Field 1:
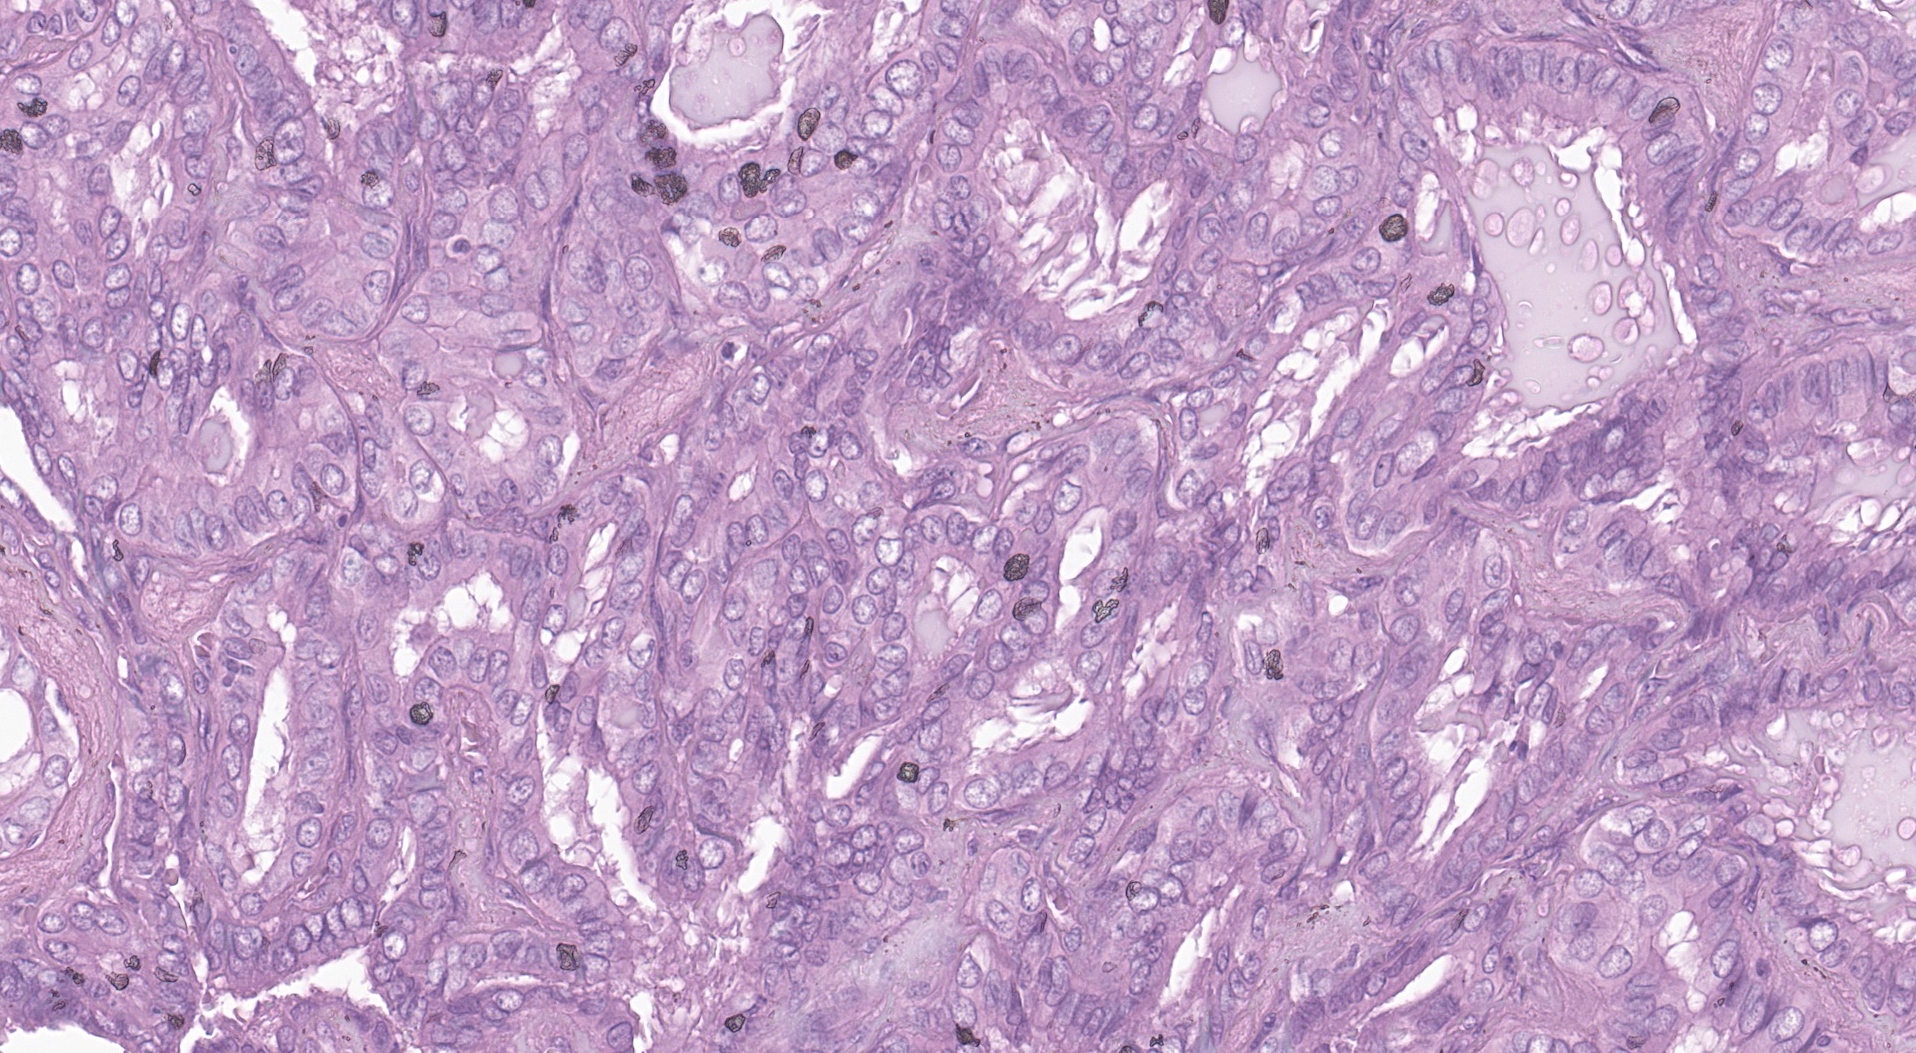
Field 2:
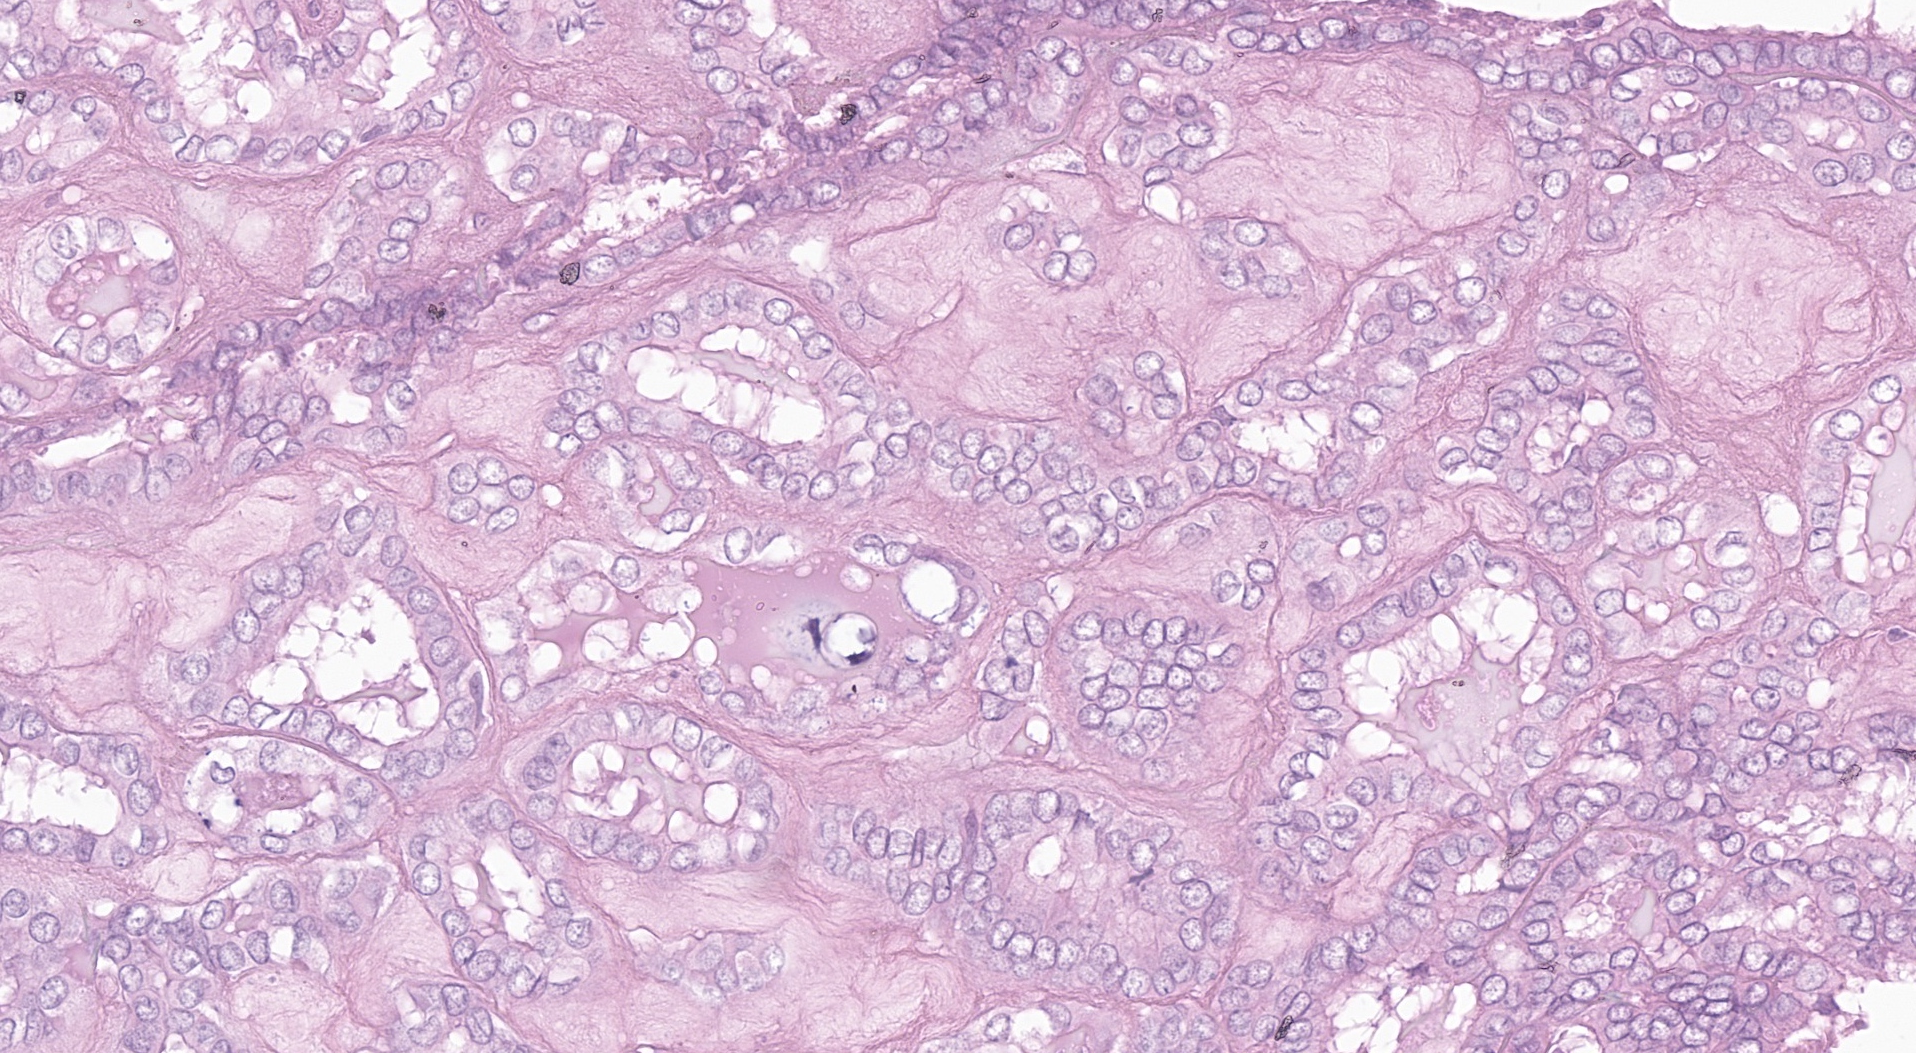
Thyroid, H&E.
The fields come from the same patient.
The findings are consistent with papillary carcinoma of the thyroid.